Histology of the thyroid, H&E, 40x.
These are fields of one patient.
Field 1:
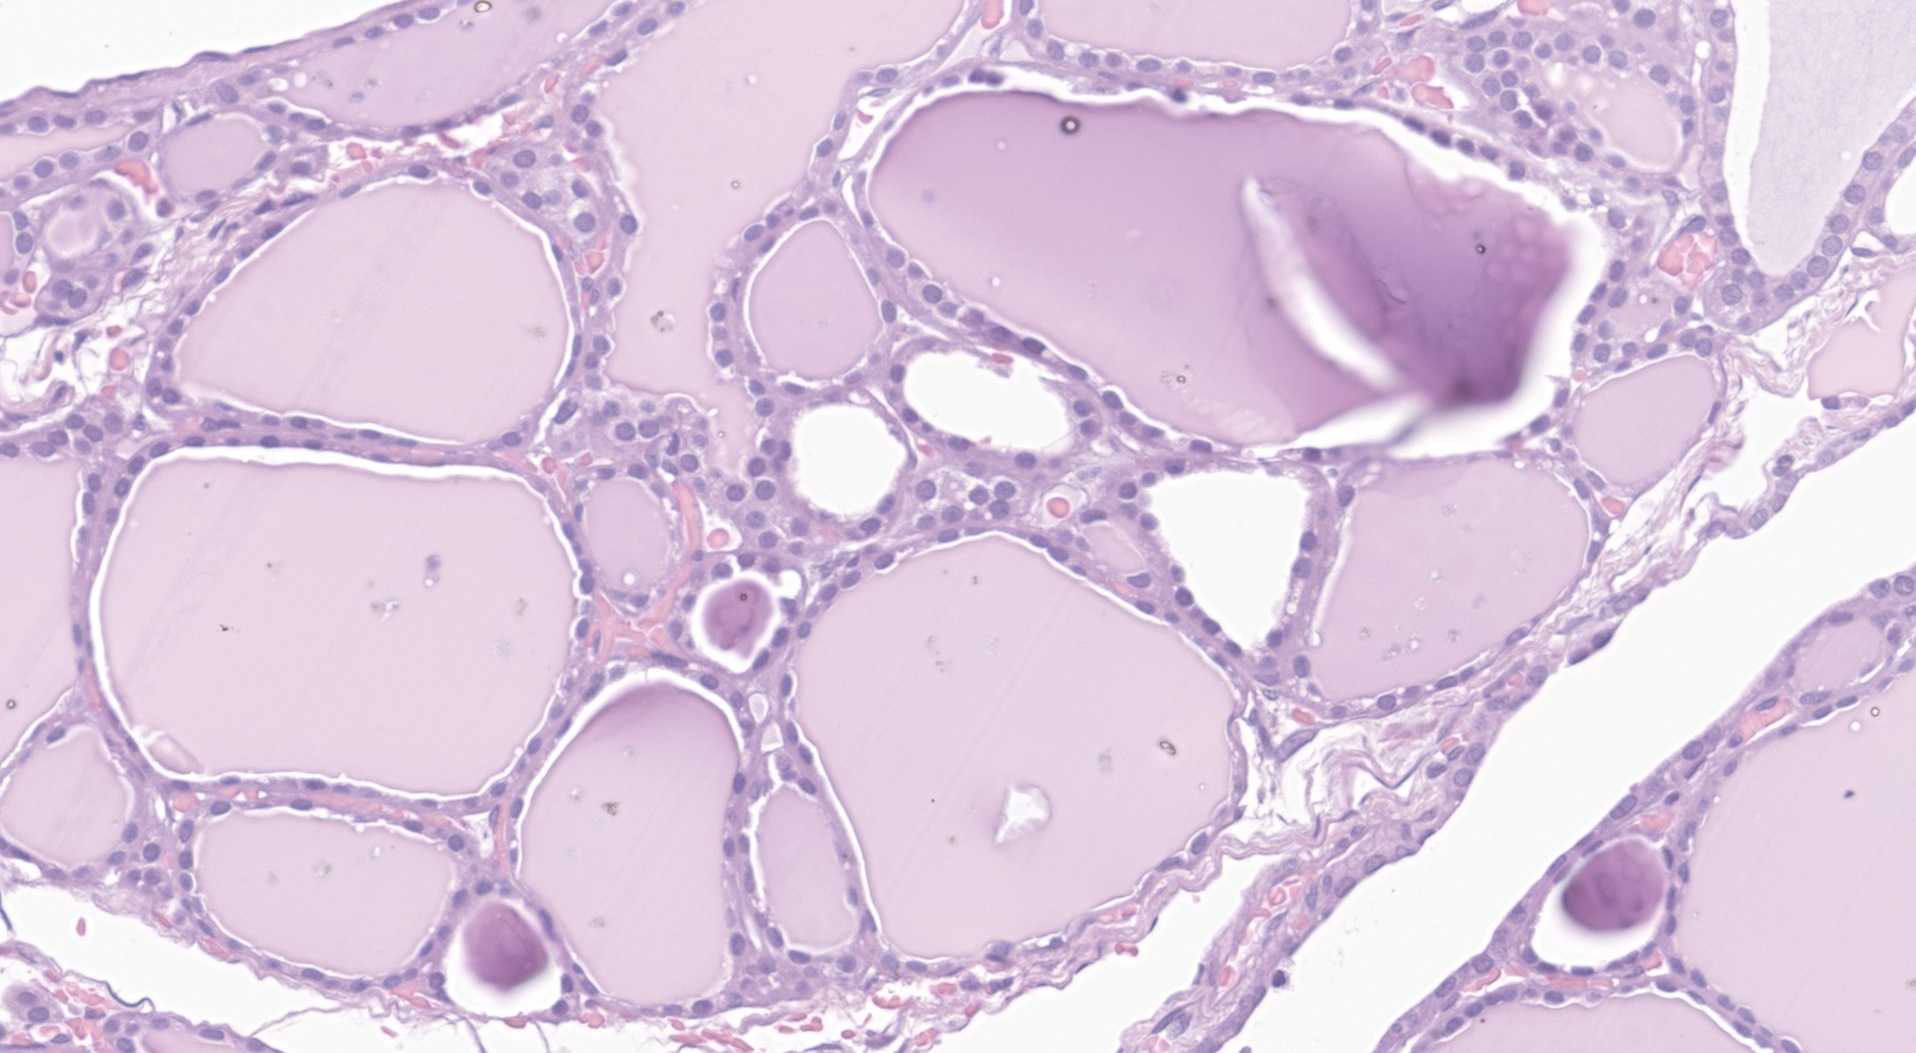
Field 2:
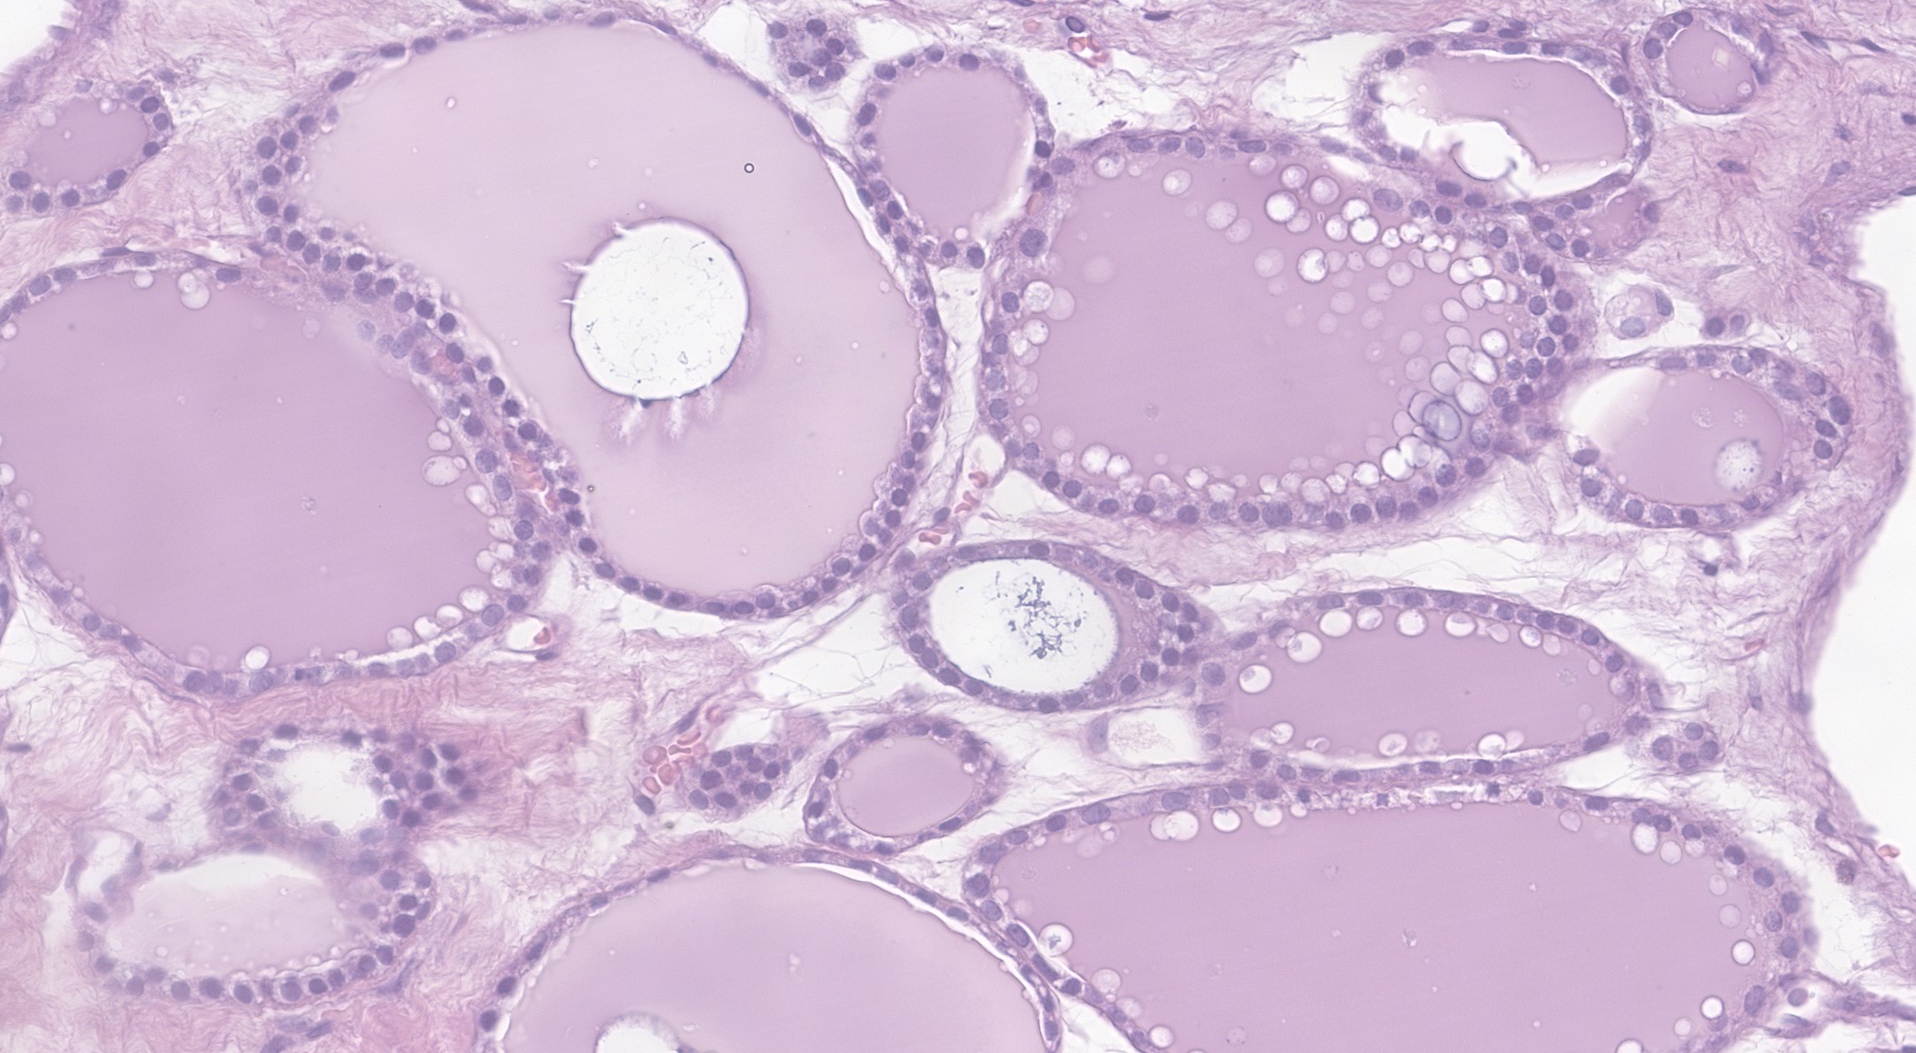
There are no features of papillary thyroid carcinoma.